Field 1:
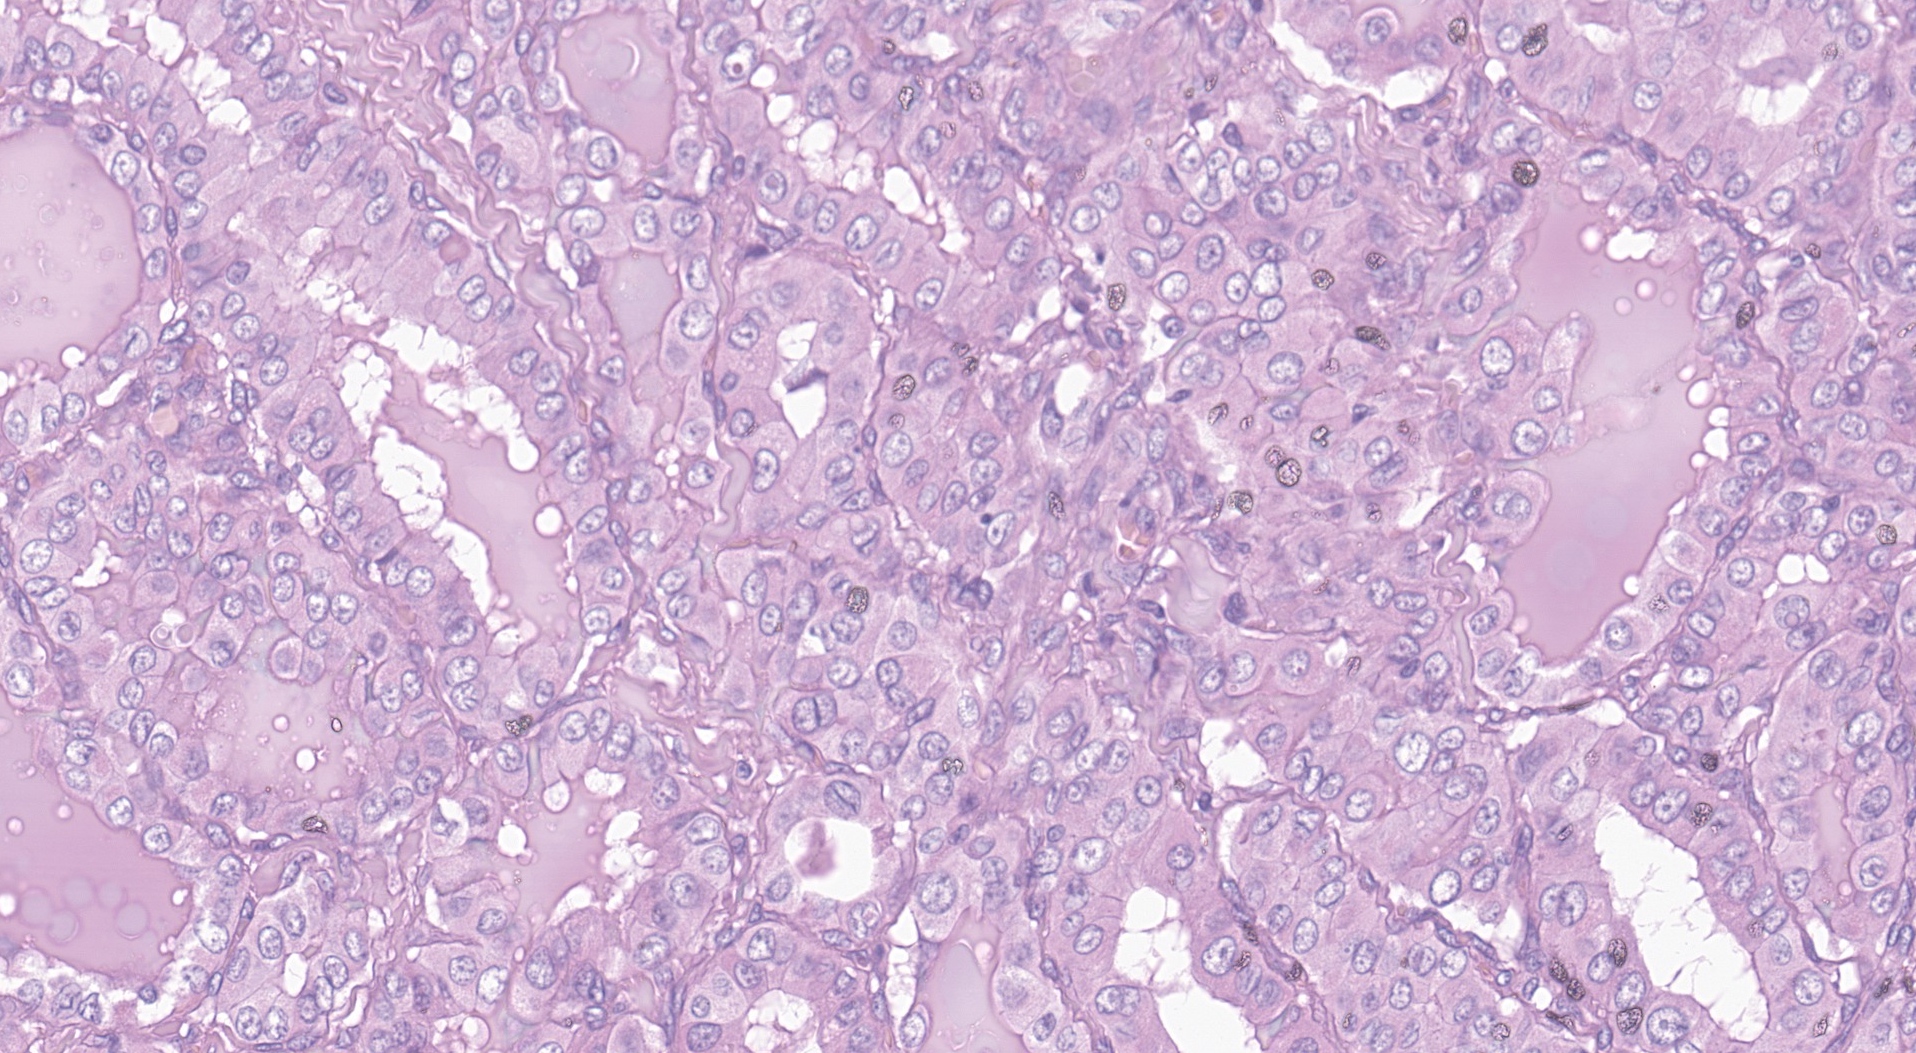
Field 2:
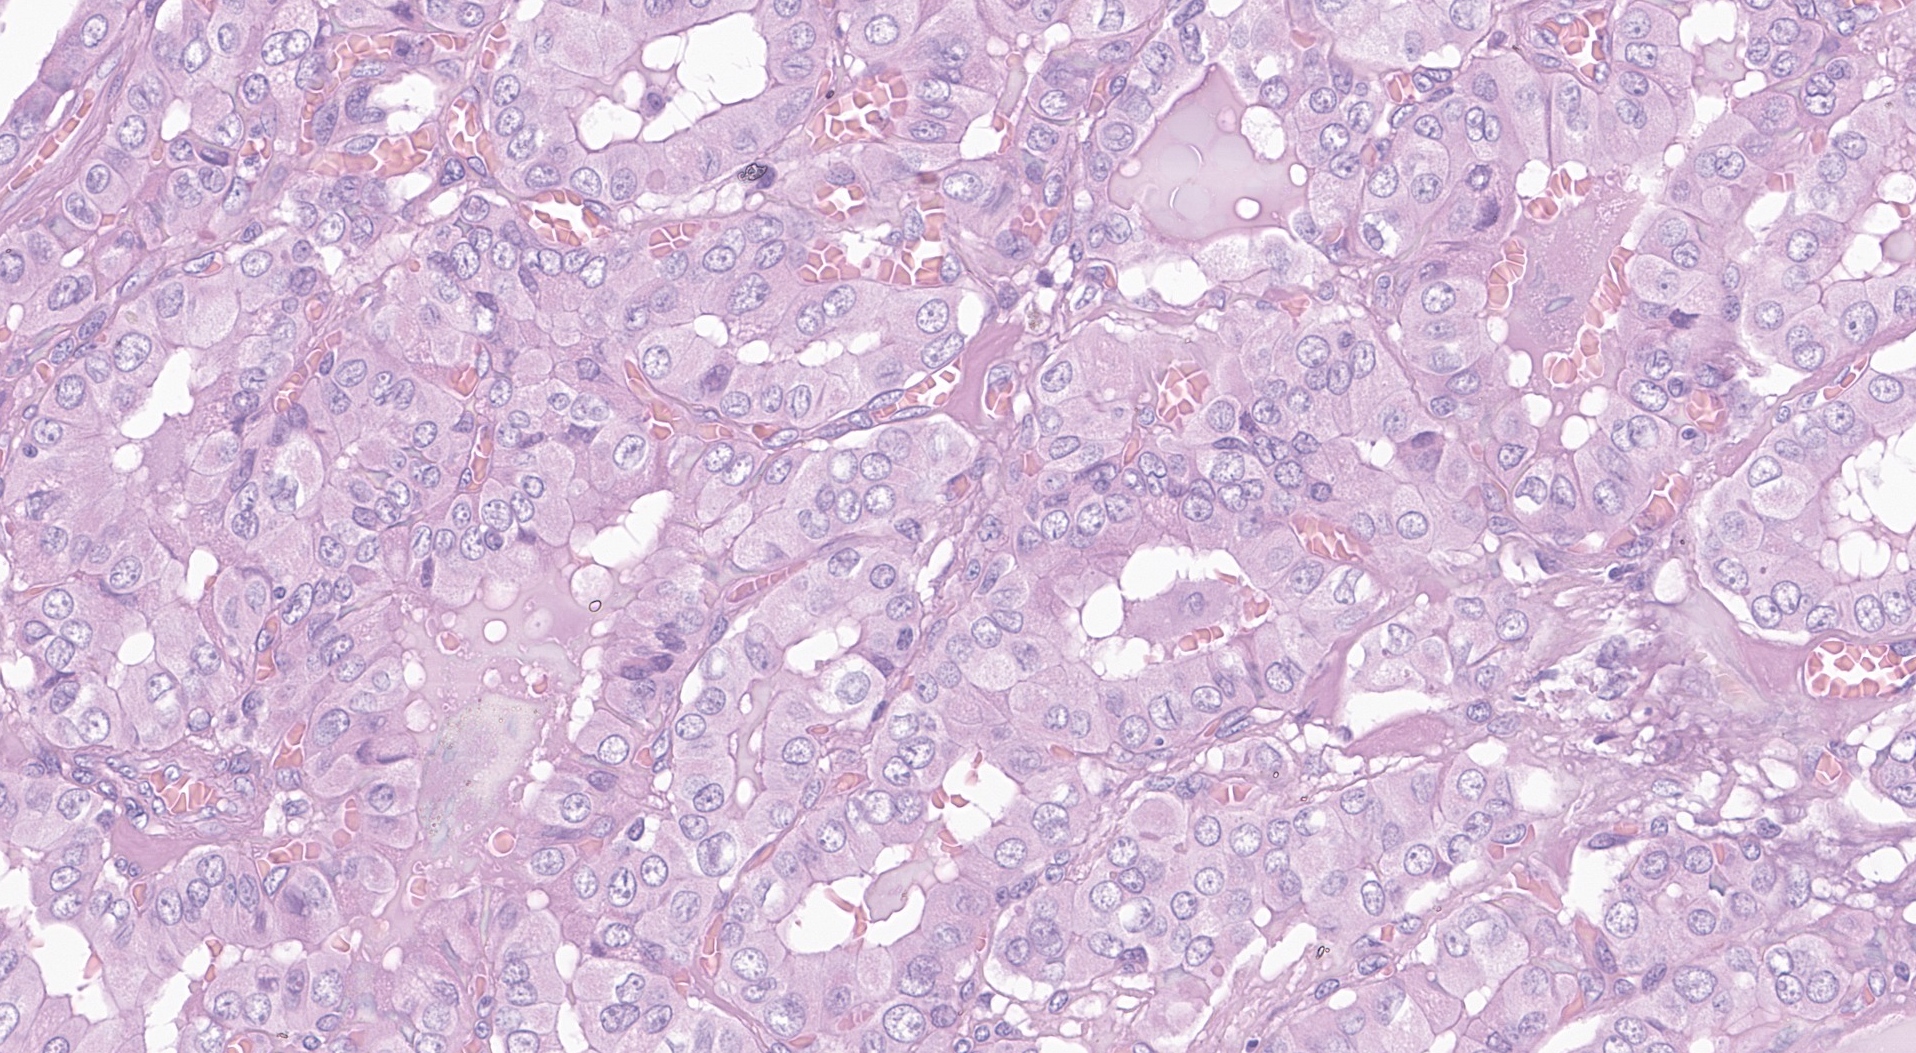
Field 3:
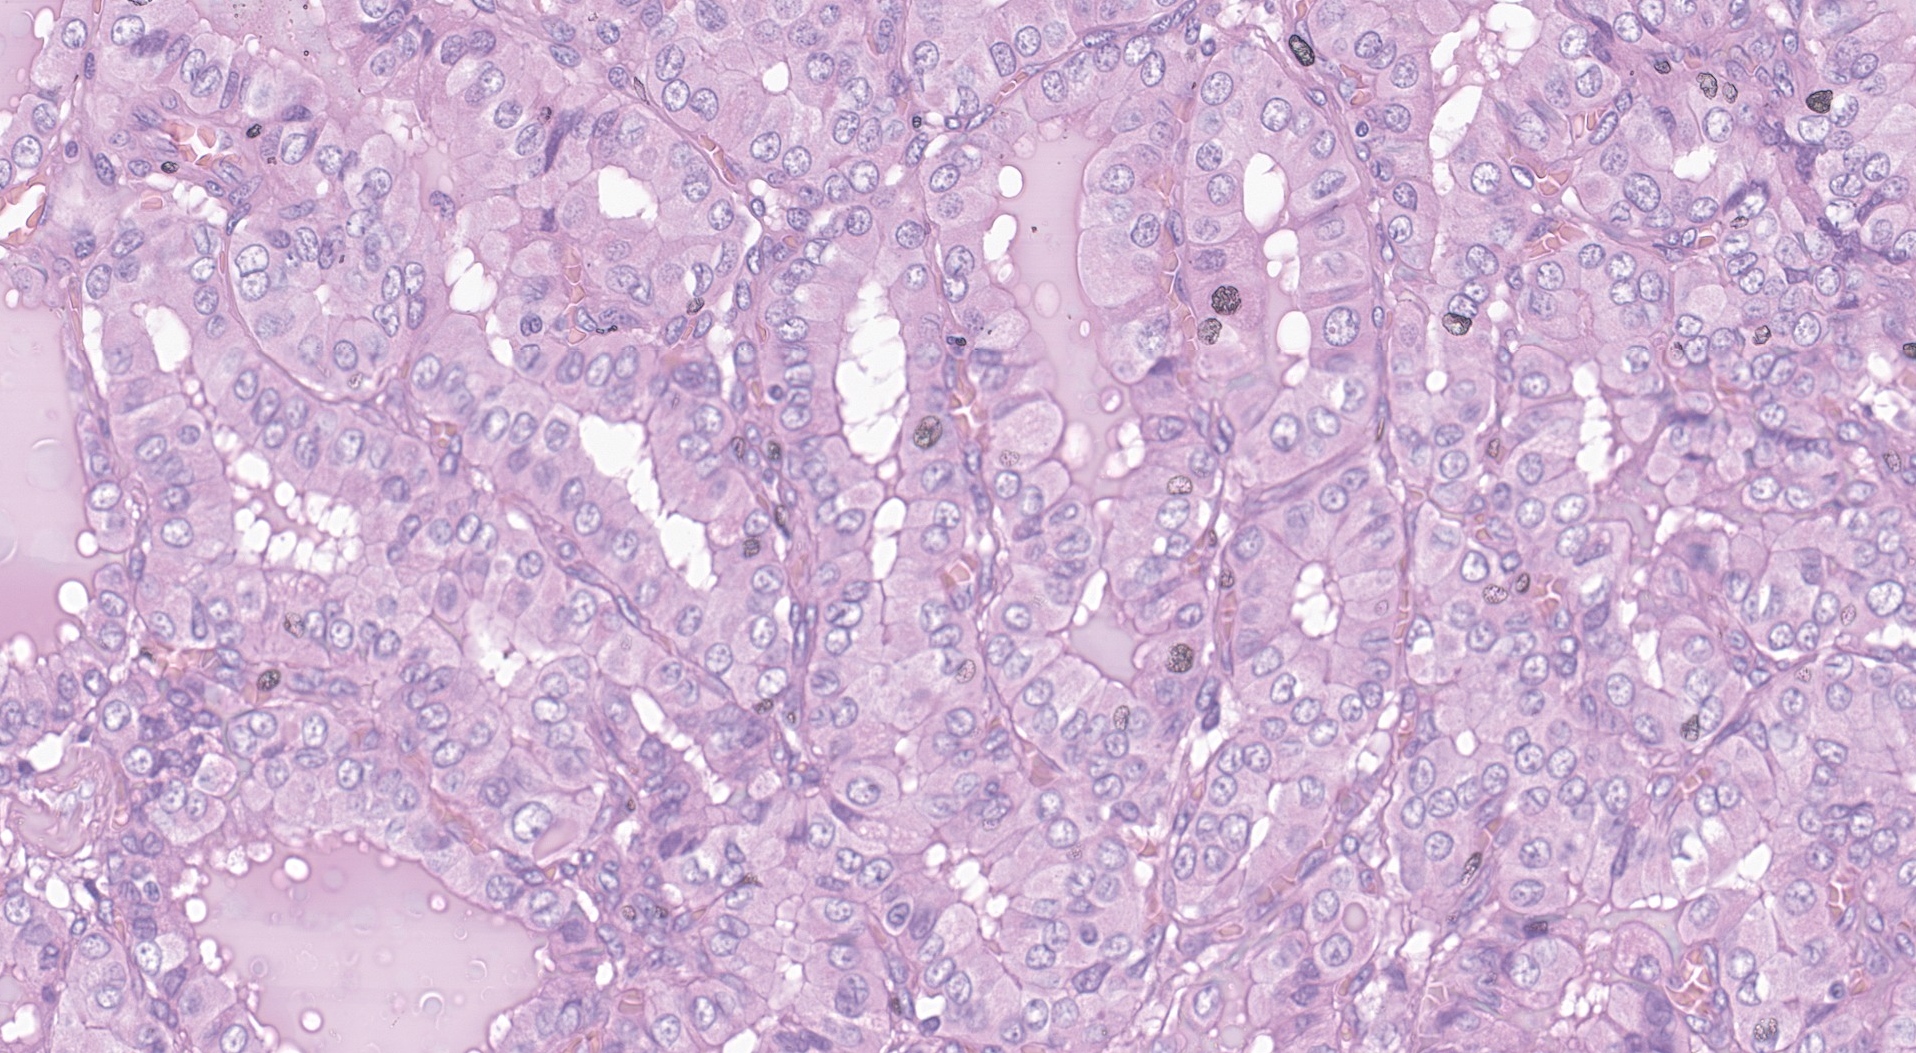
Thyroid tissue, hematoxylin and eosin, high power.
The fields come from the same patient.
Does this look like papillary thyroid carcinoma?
Yes. The tissue shows features of papillary thyroid carcinoma.